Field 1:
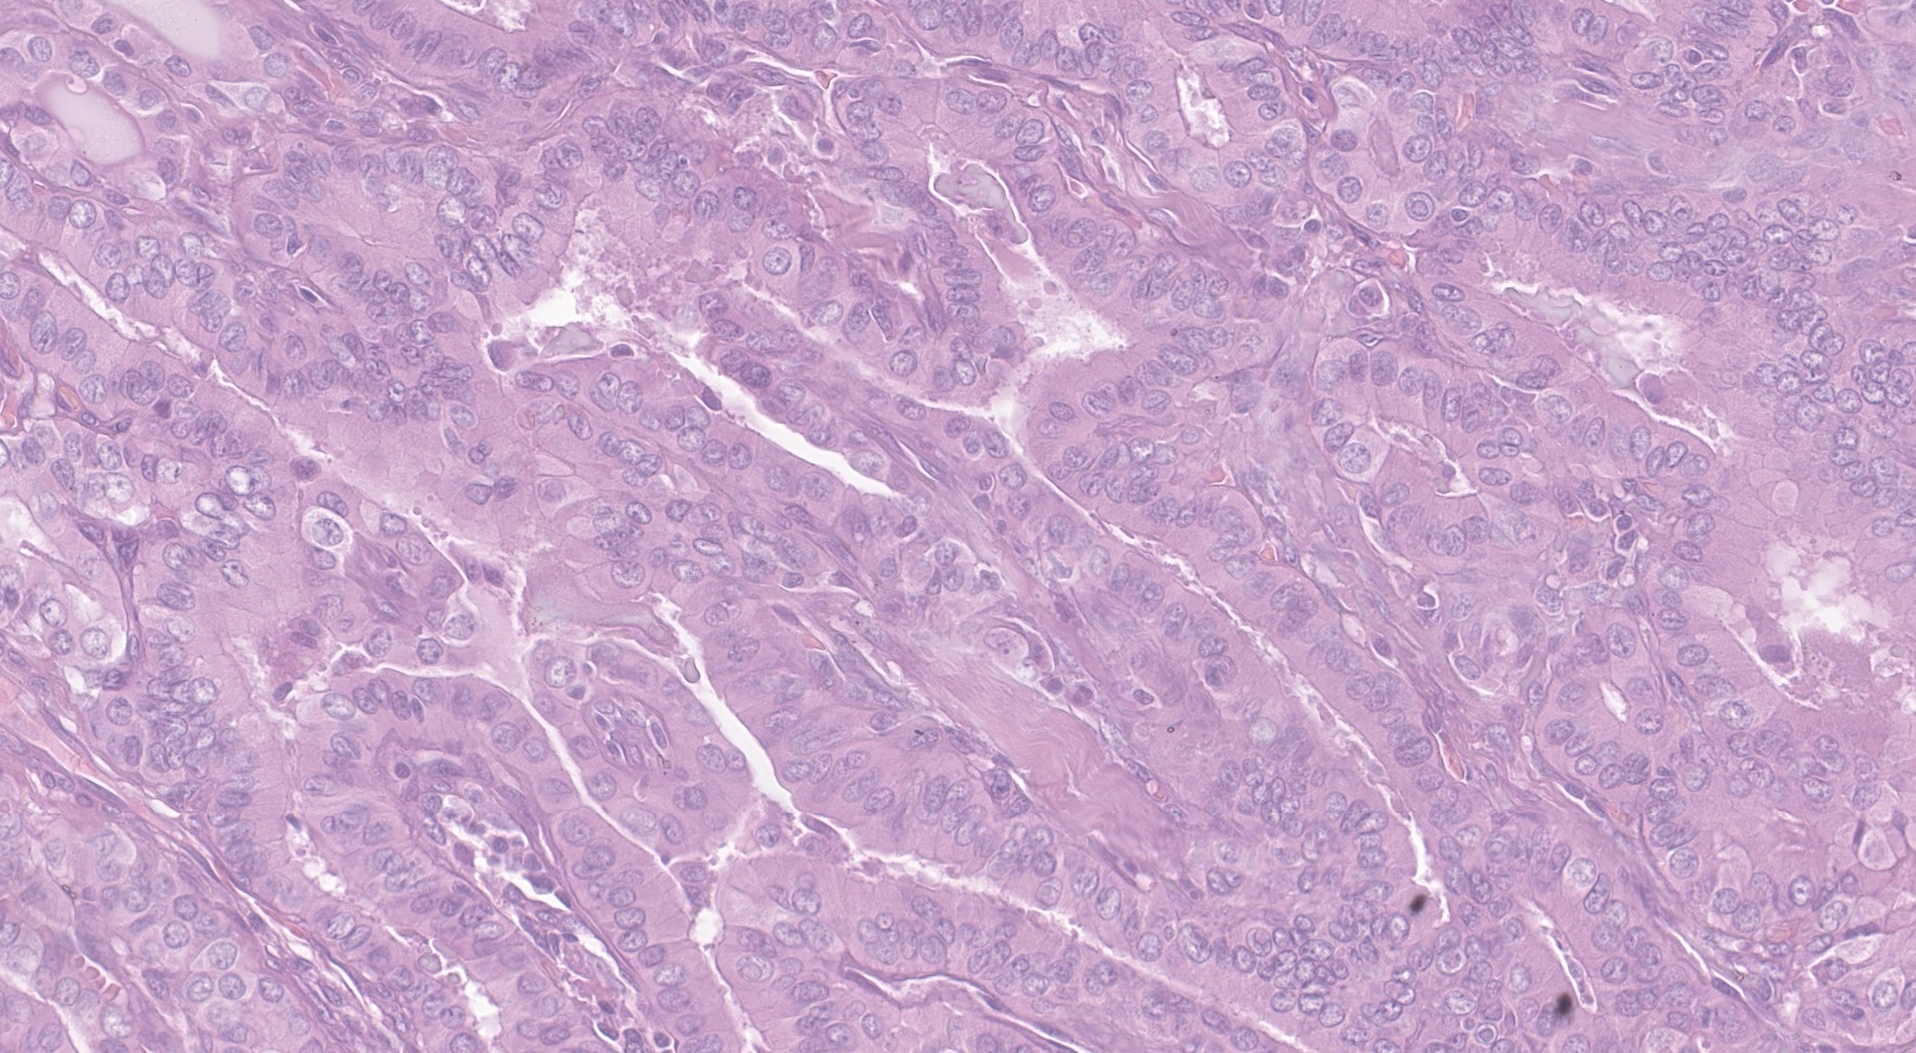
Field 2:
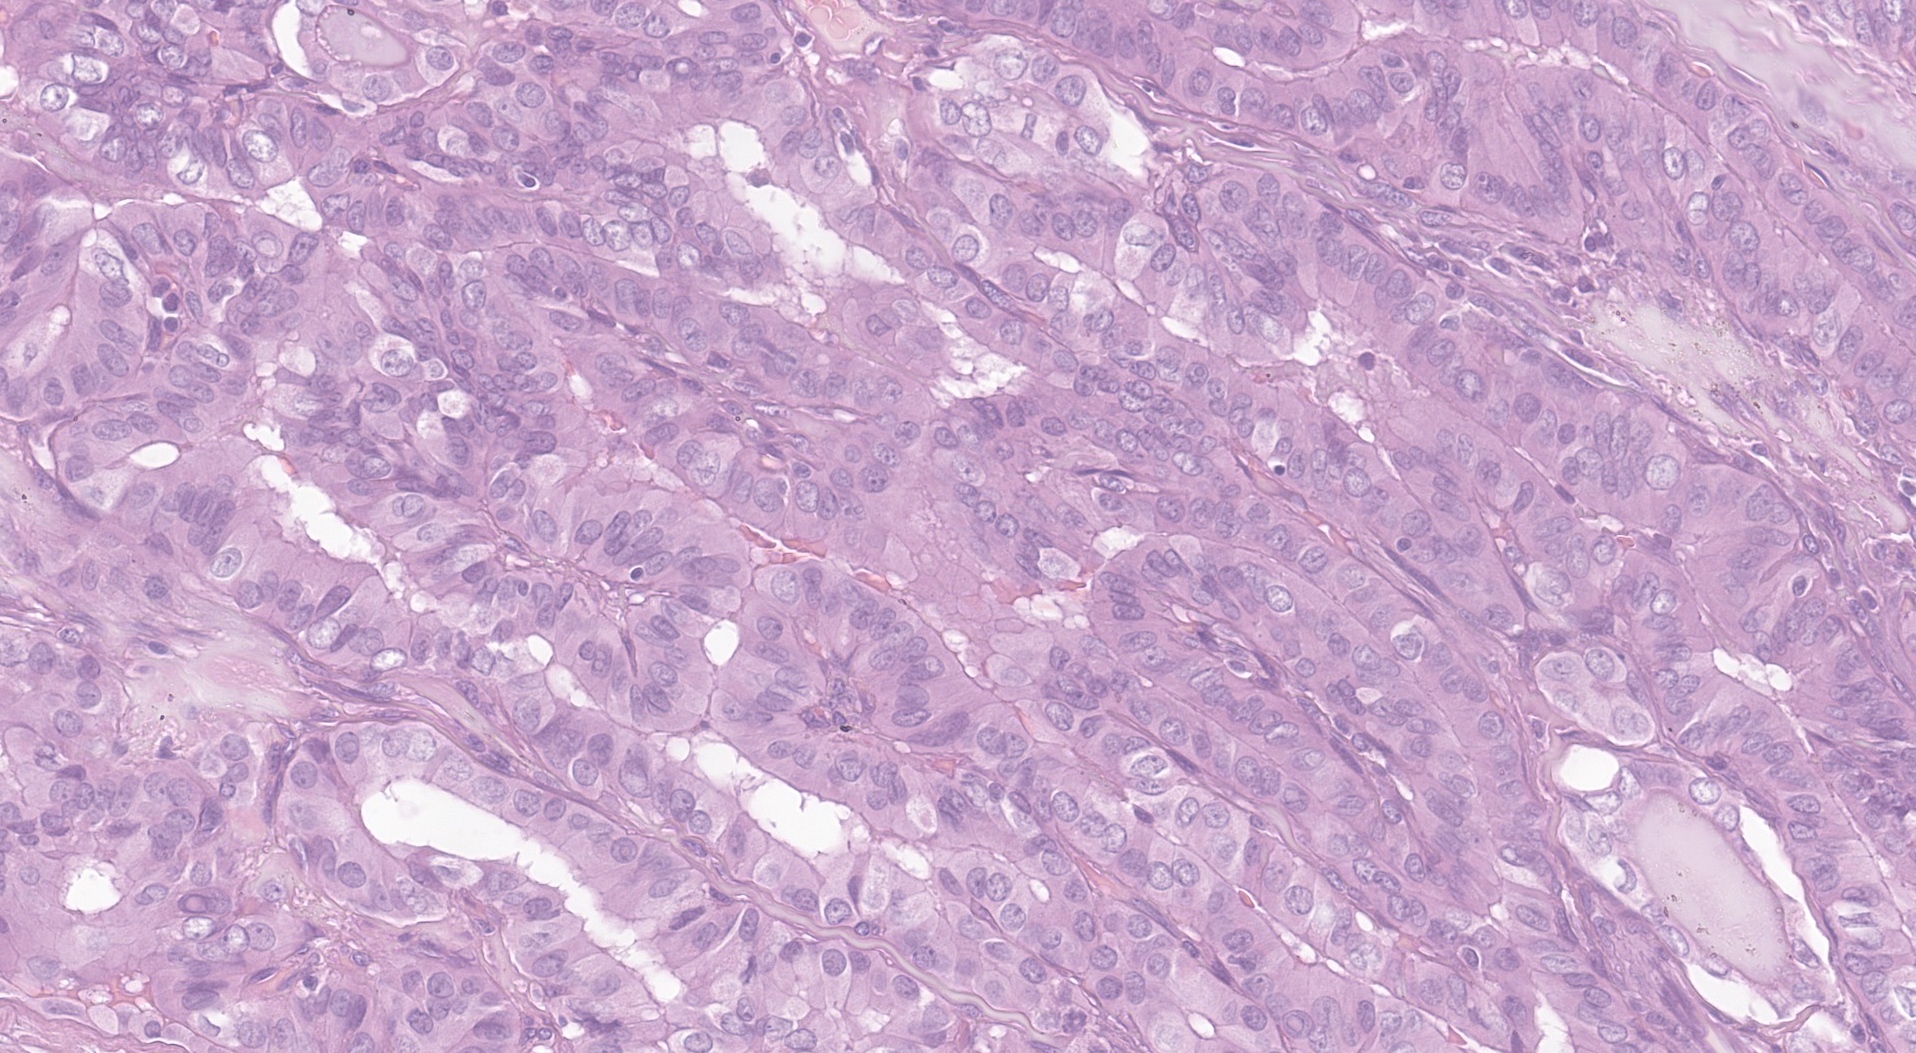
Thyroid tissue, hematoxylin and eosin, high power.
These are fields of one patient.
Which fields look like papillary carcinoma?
Fields 1 and 2.